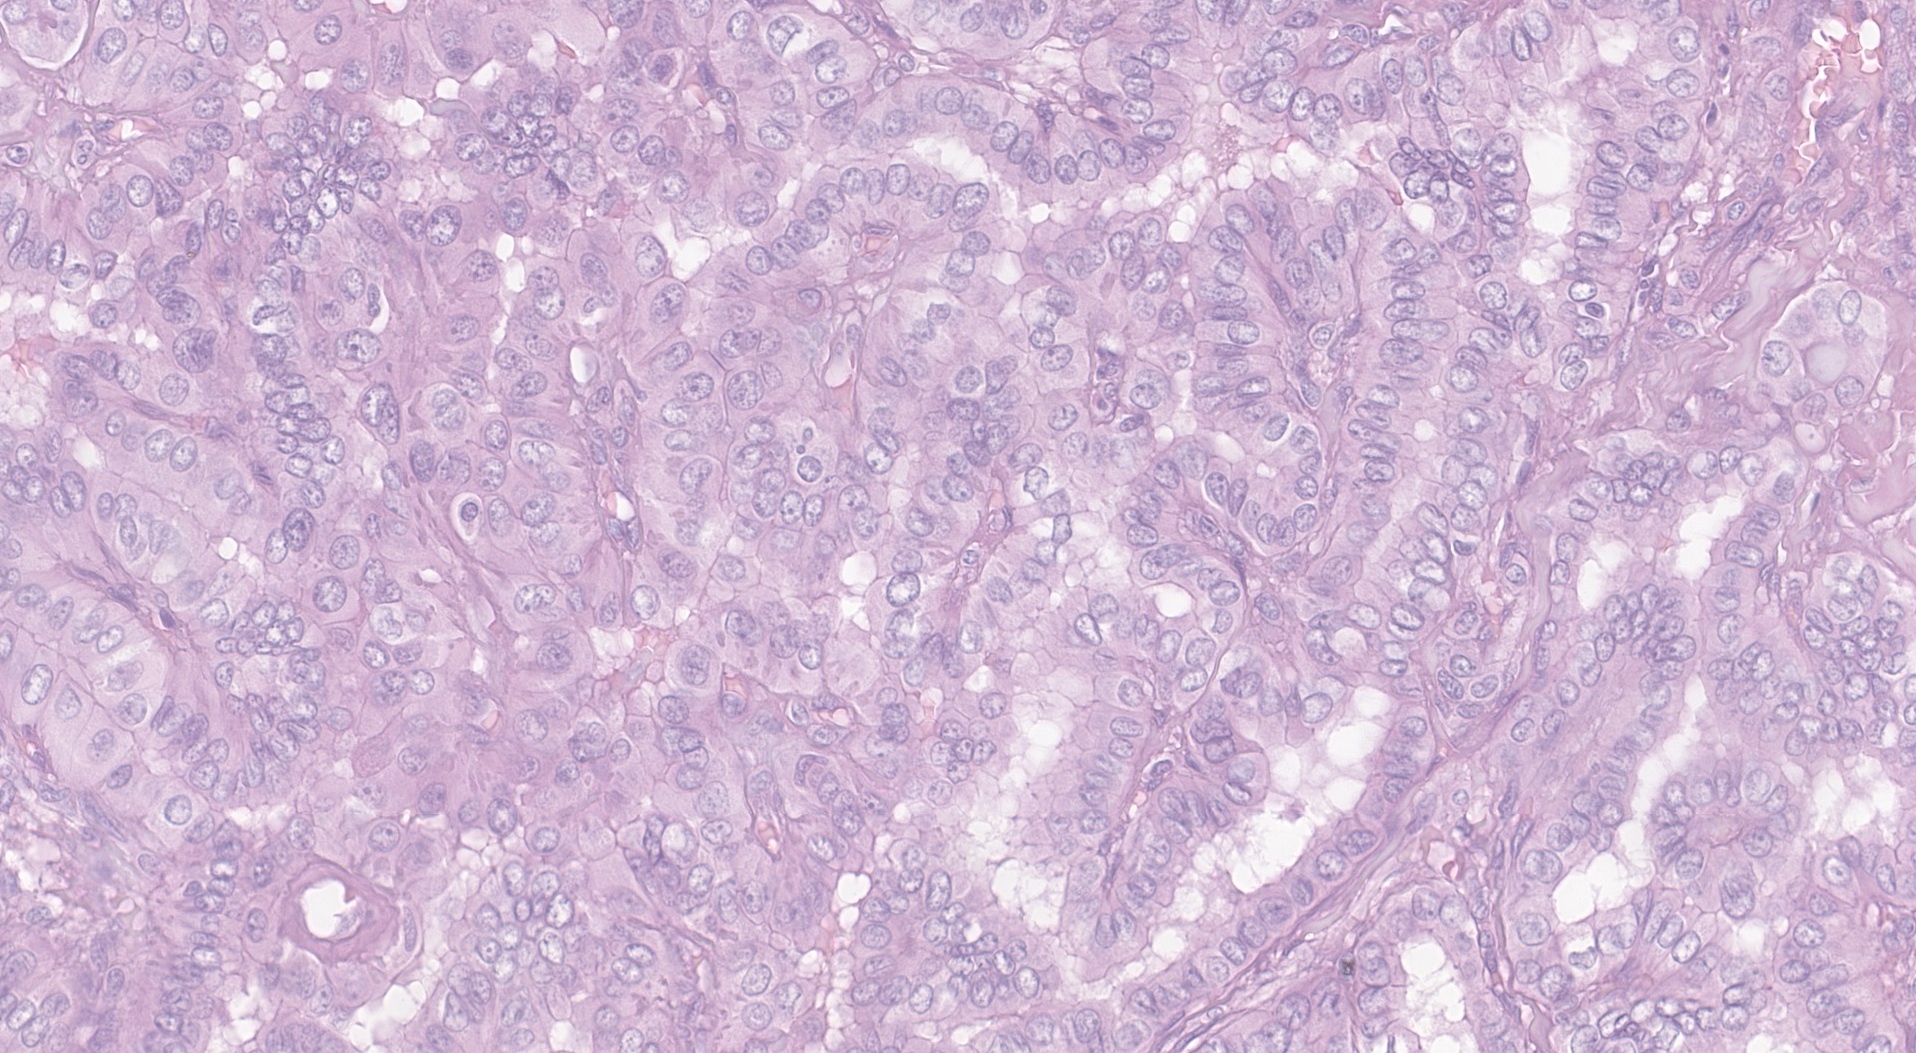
H&E section of a thyroid gland.
The appearance is that of papillary thyroid carcinoma.